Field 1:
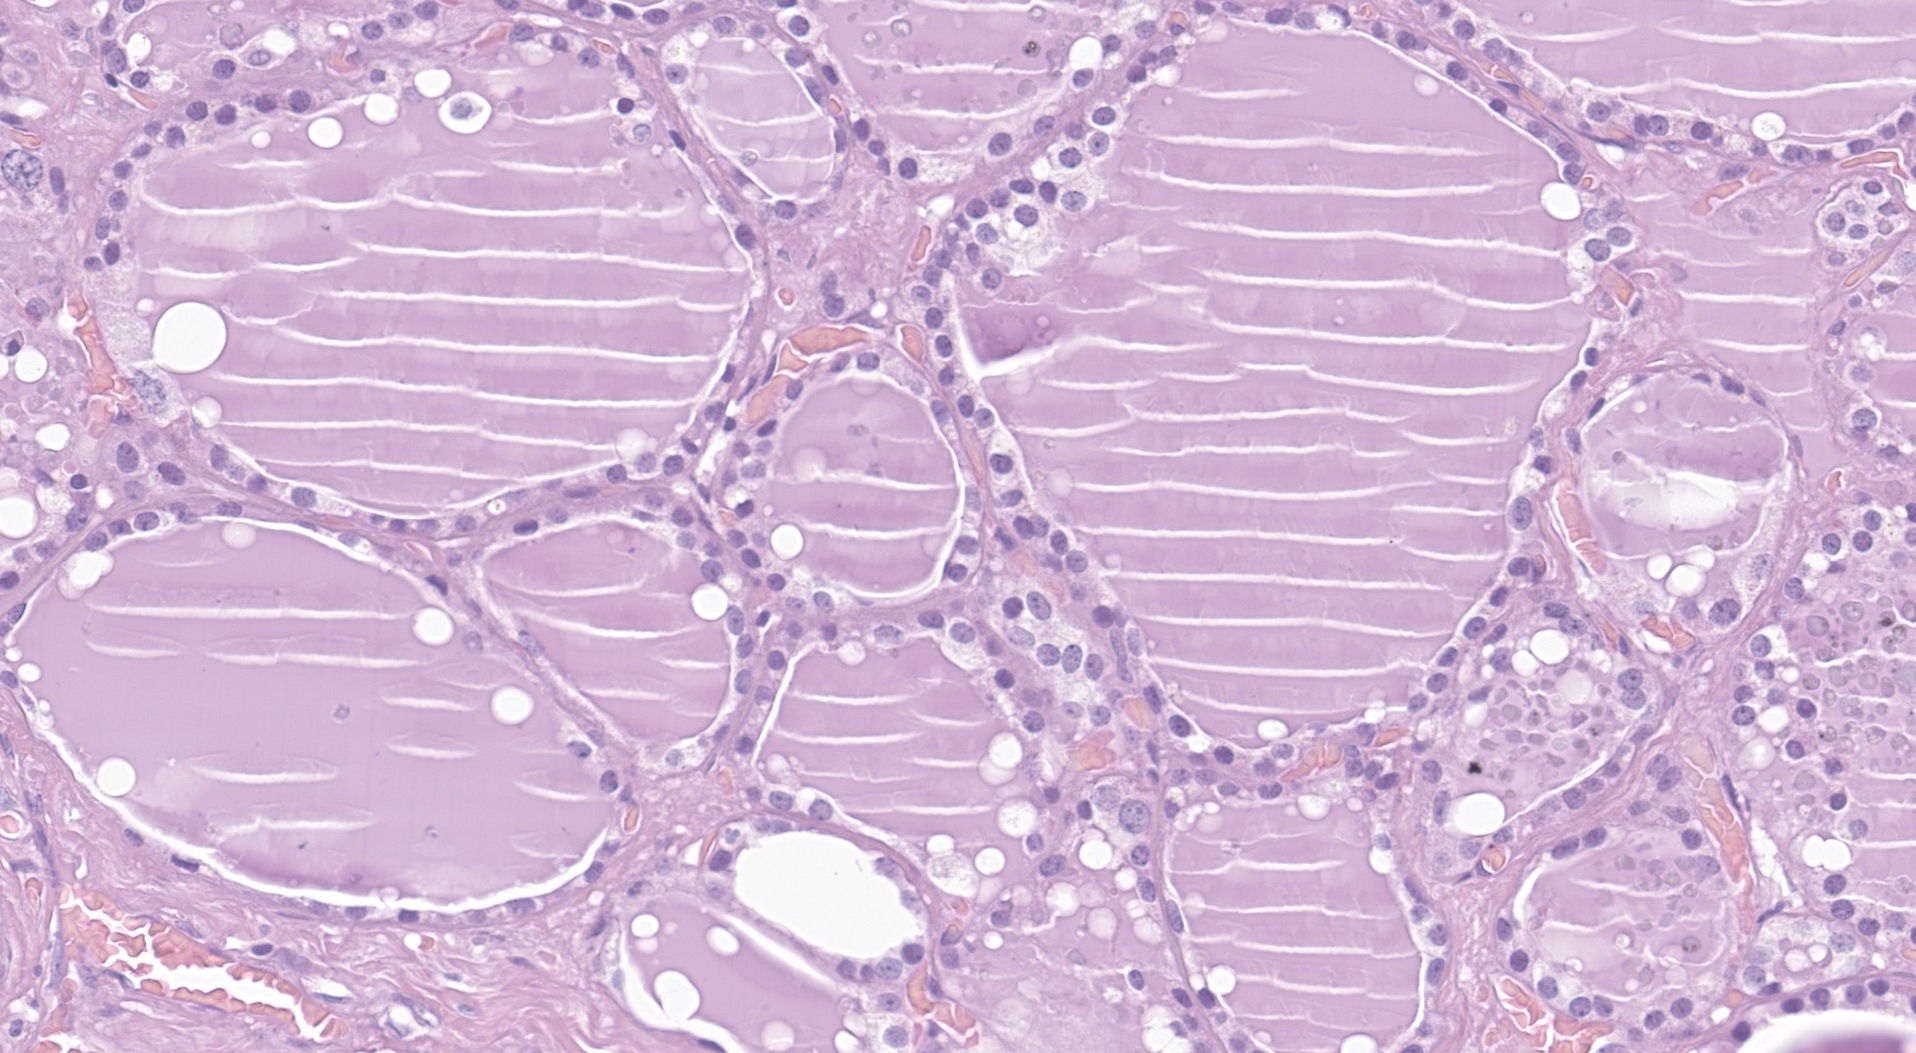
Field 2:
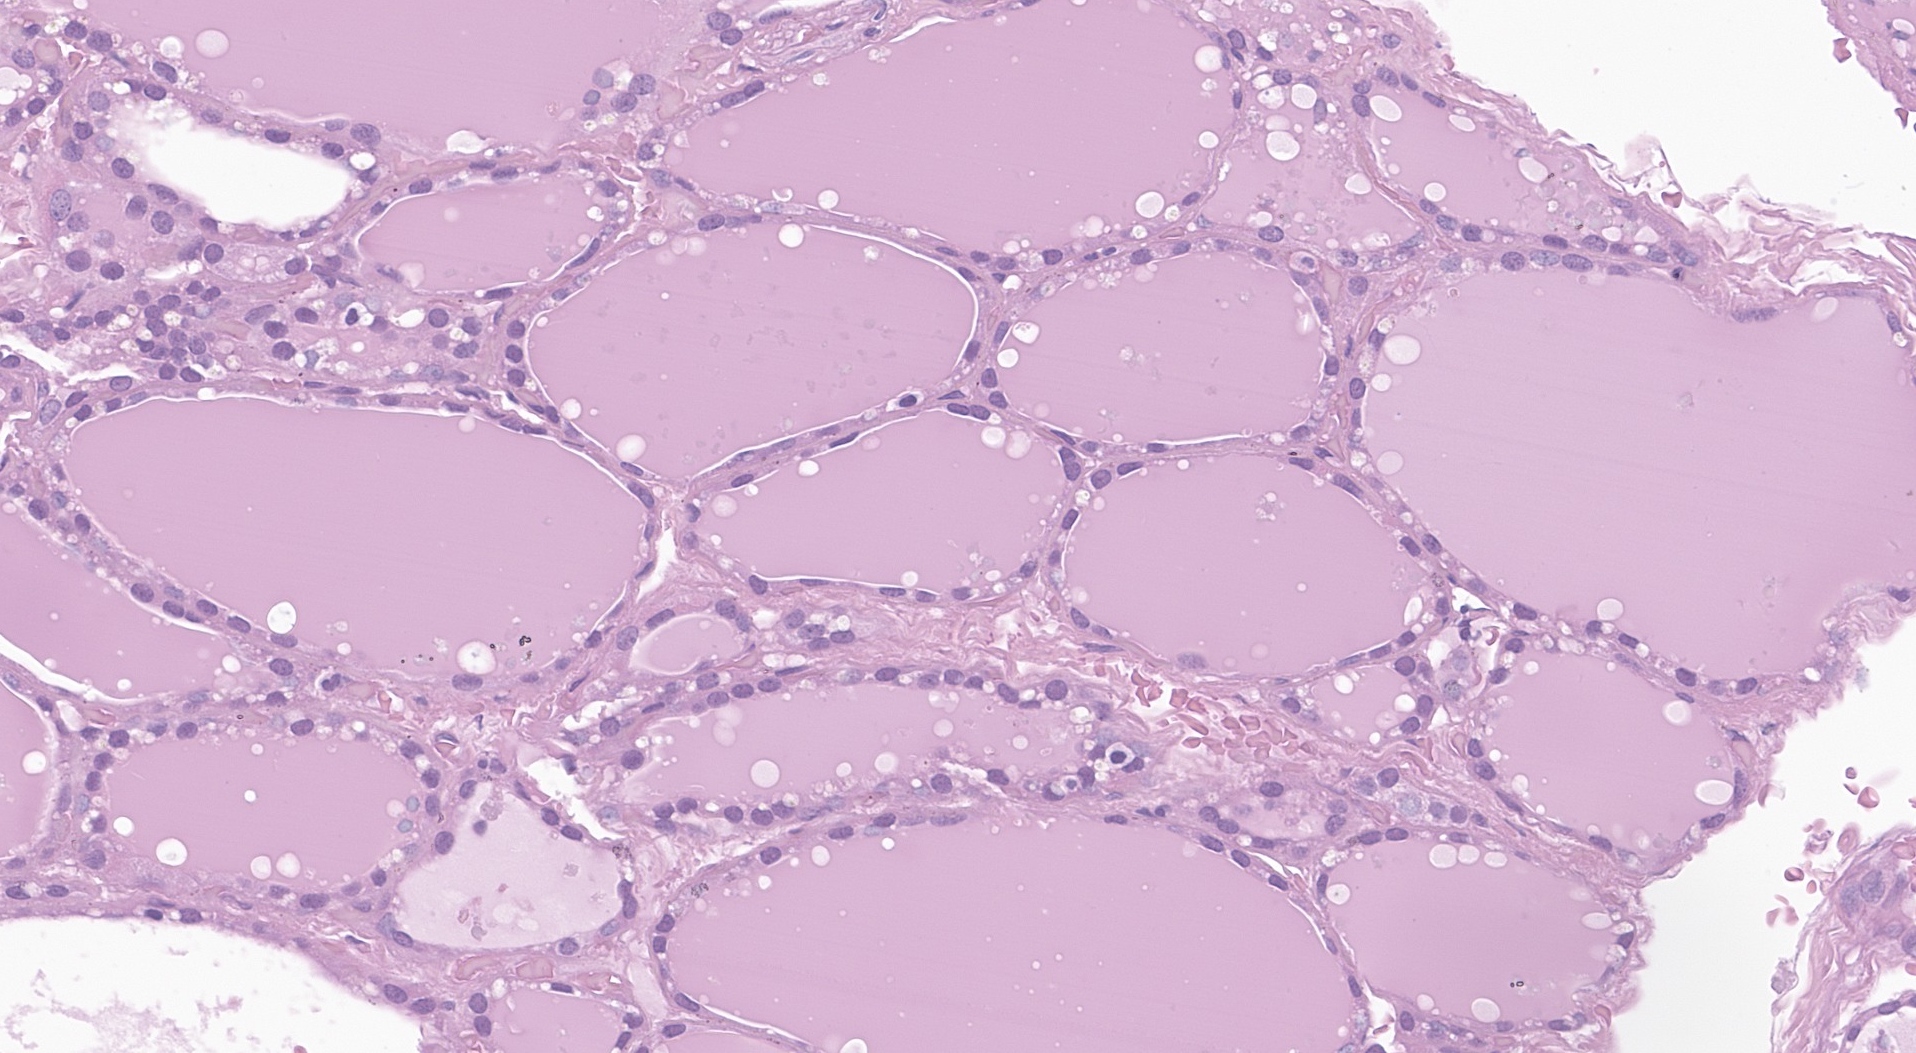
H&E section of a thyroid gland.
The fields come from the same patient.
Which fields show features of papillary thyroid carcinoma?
None of them.